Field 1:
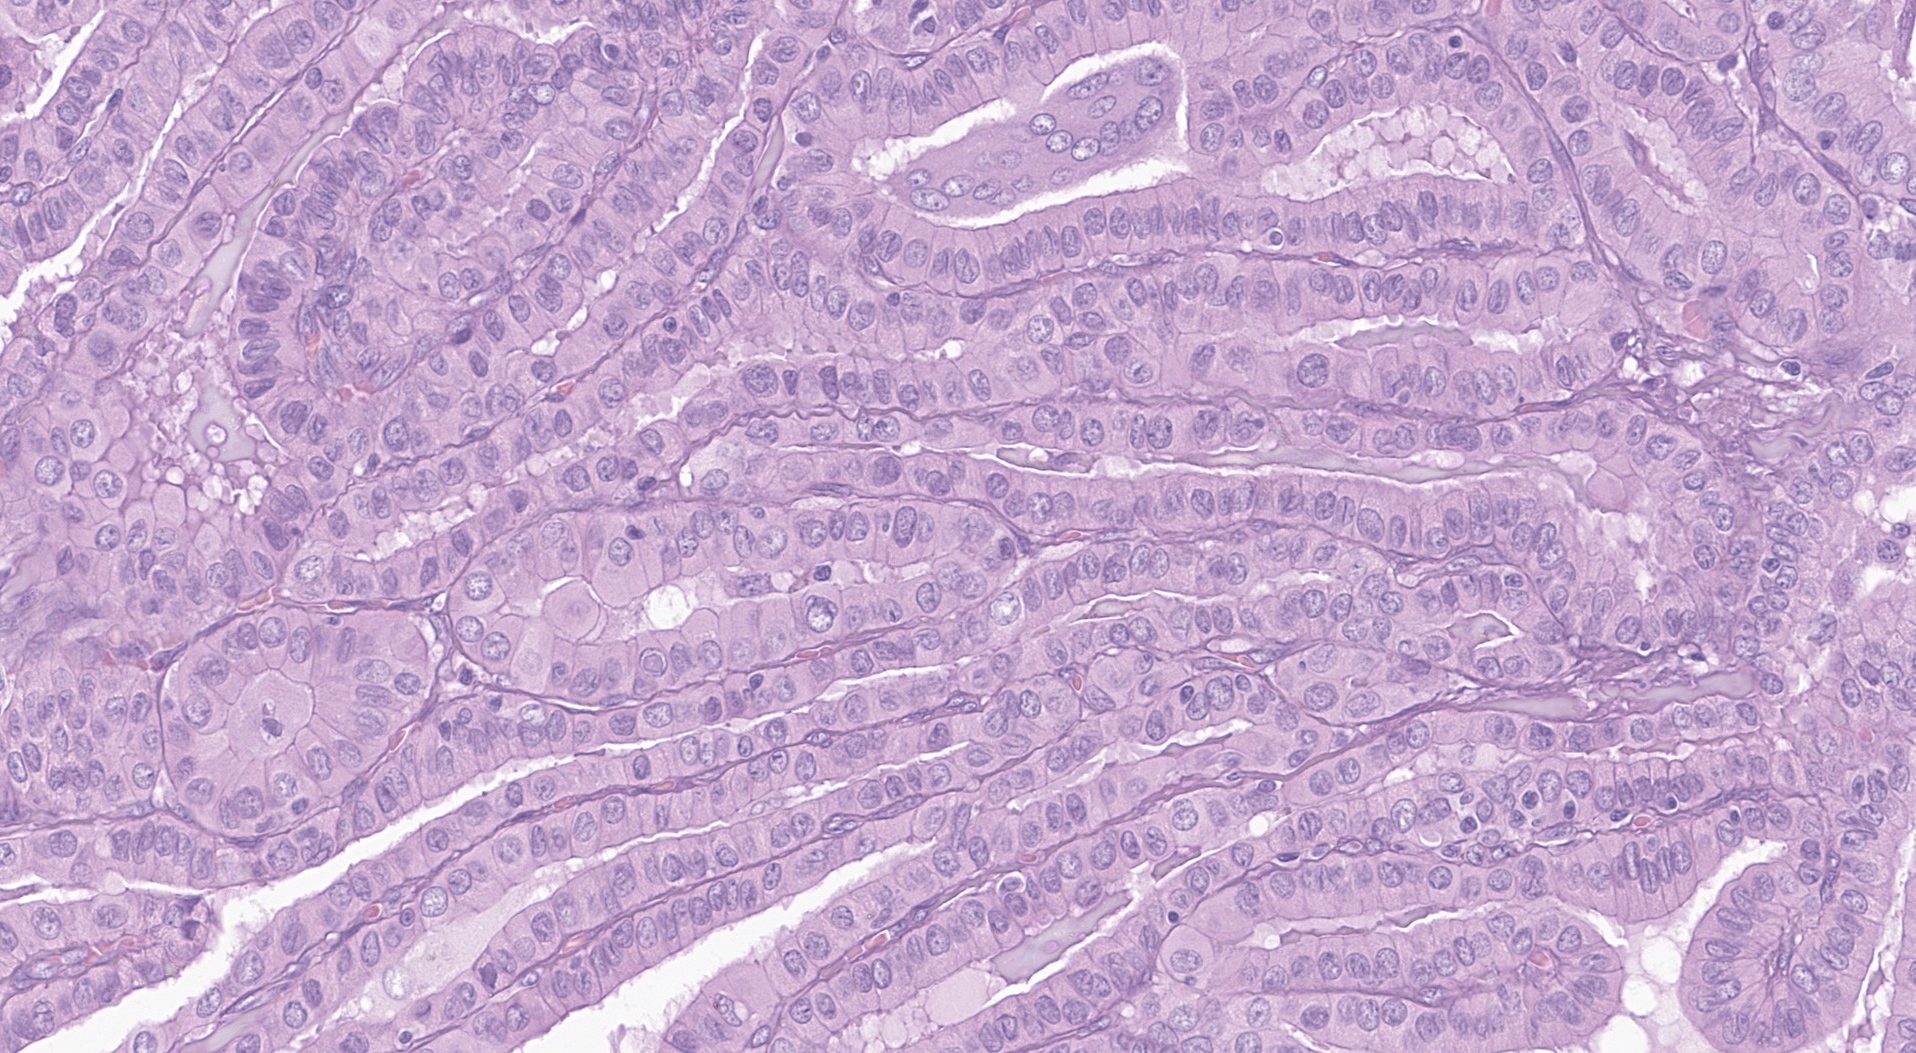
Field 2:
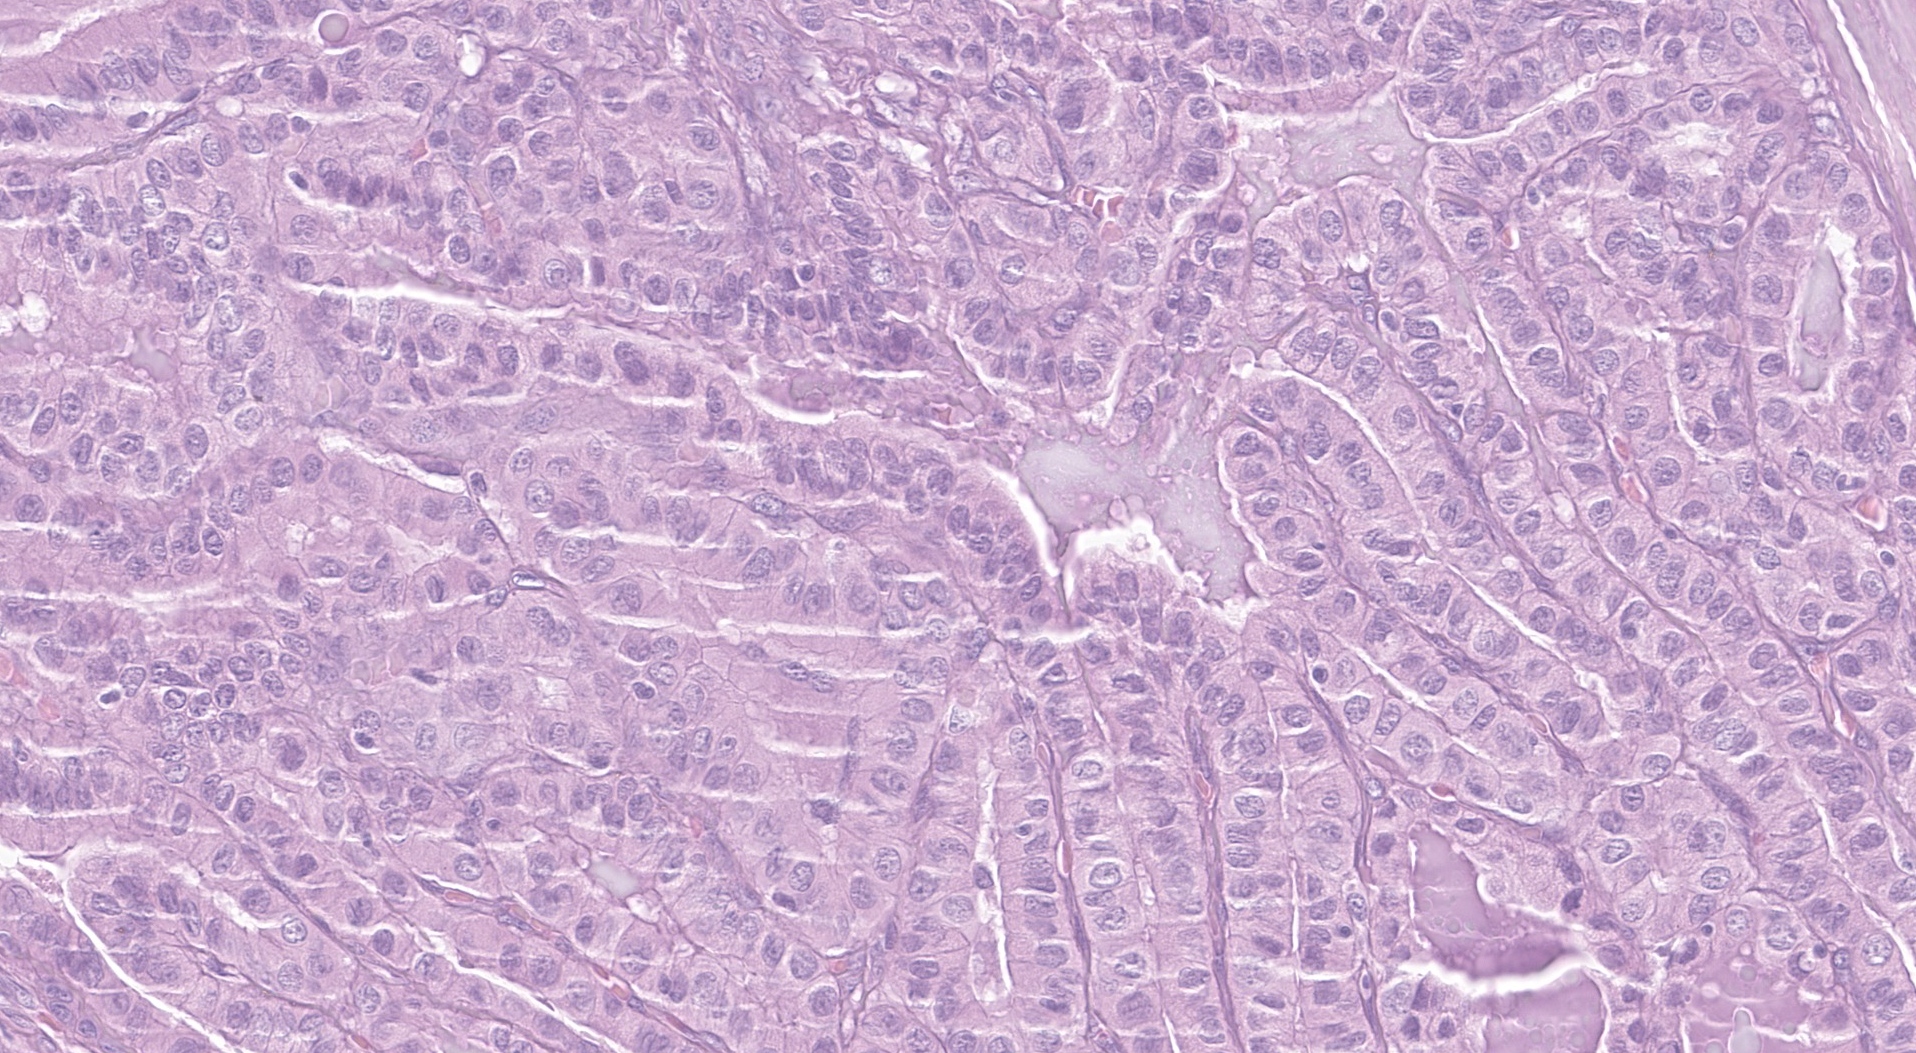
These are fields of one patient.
Histology of the thyroid, H&E, 40x.
Impression: consistent with papillary carcinoma.